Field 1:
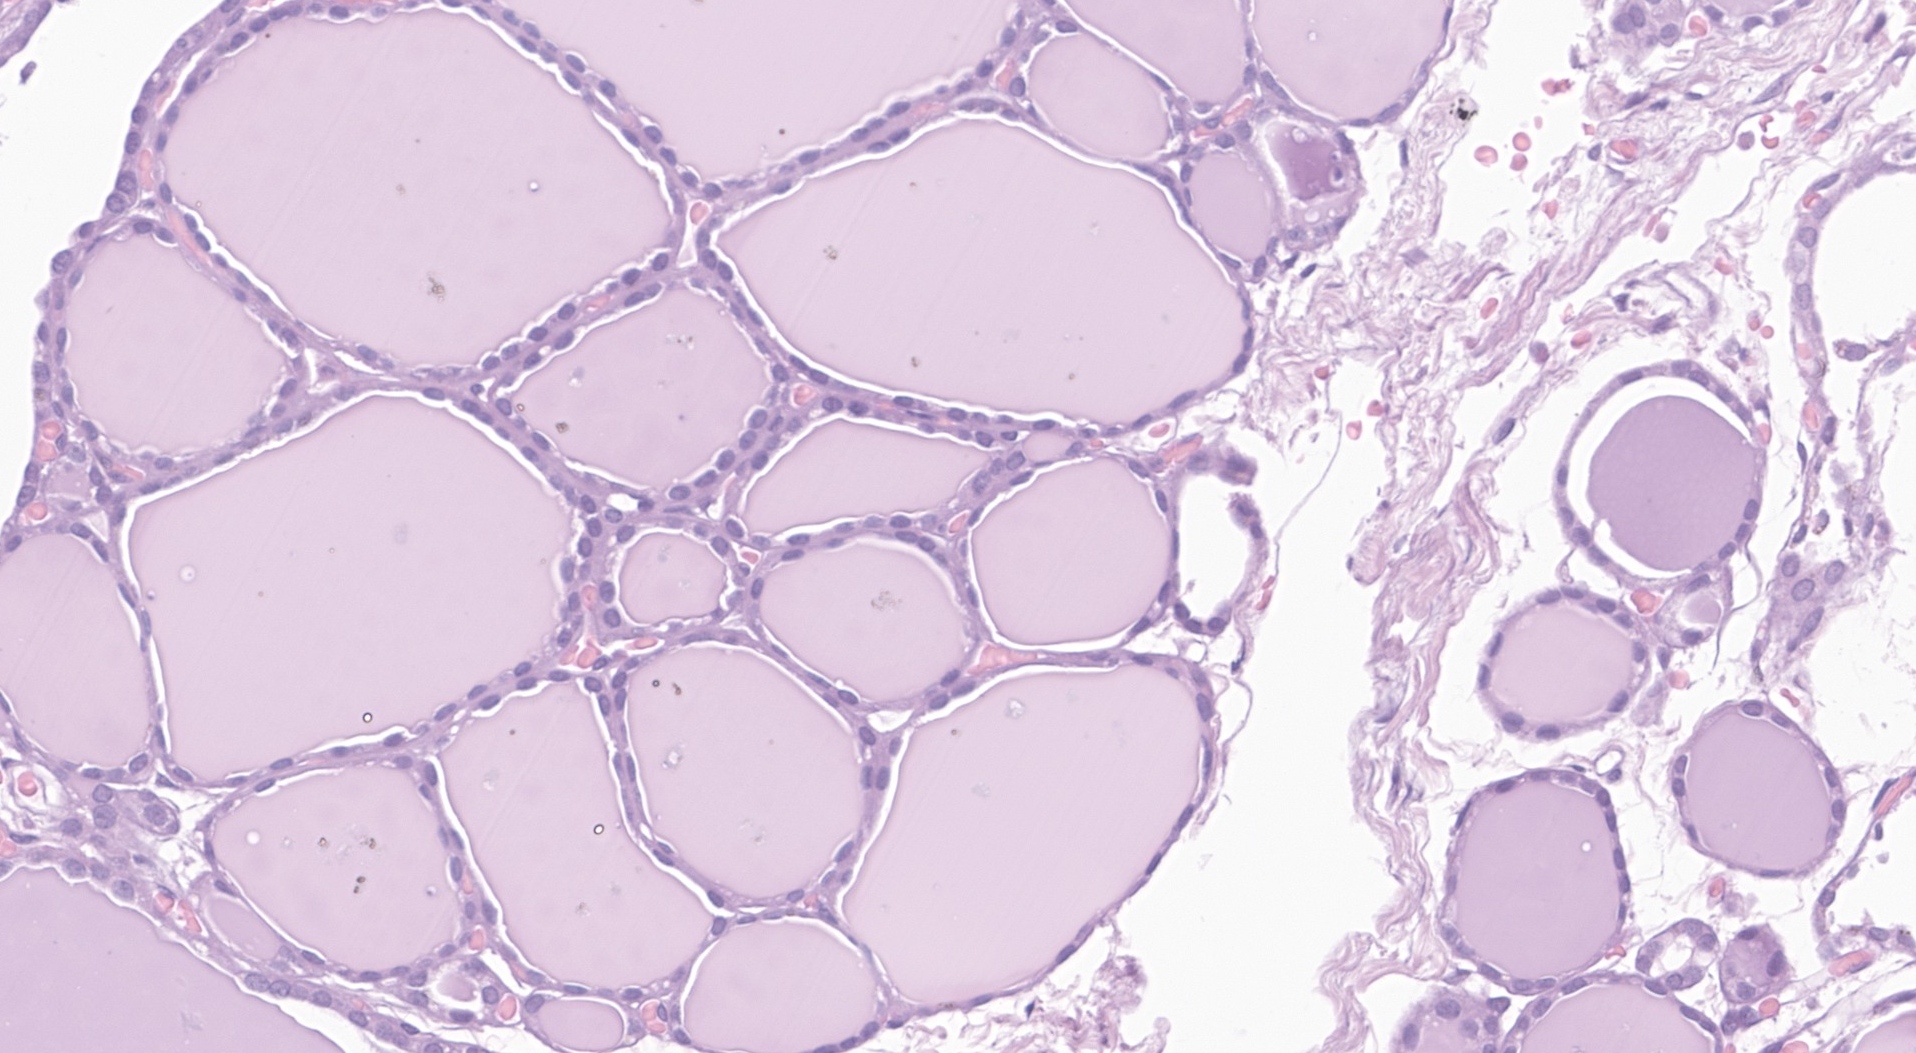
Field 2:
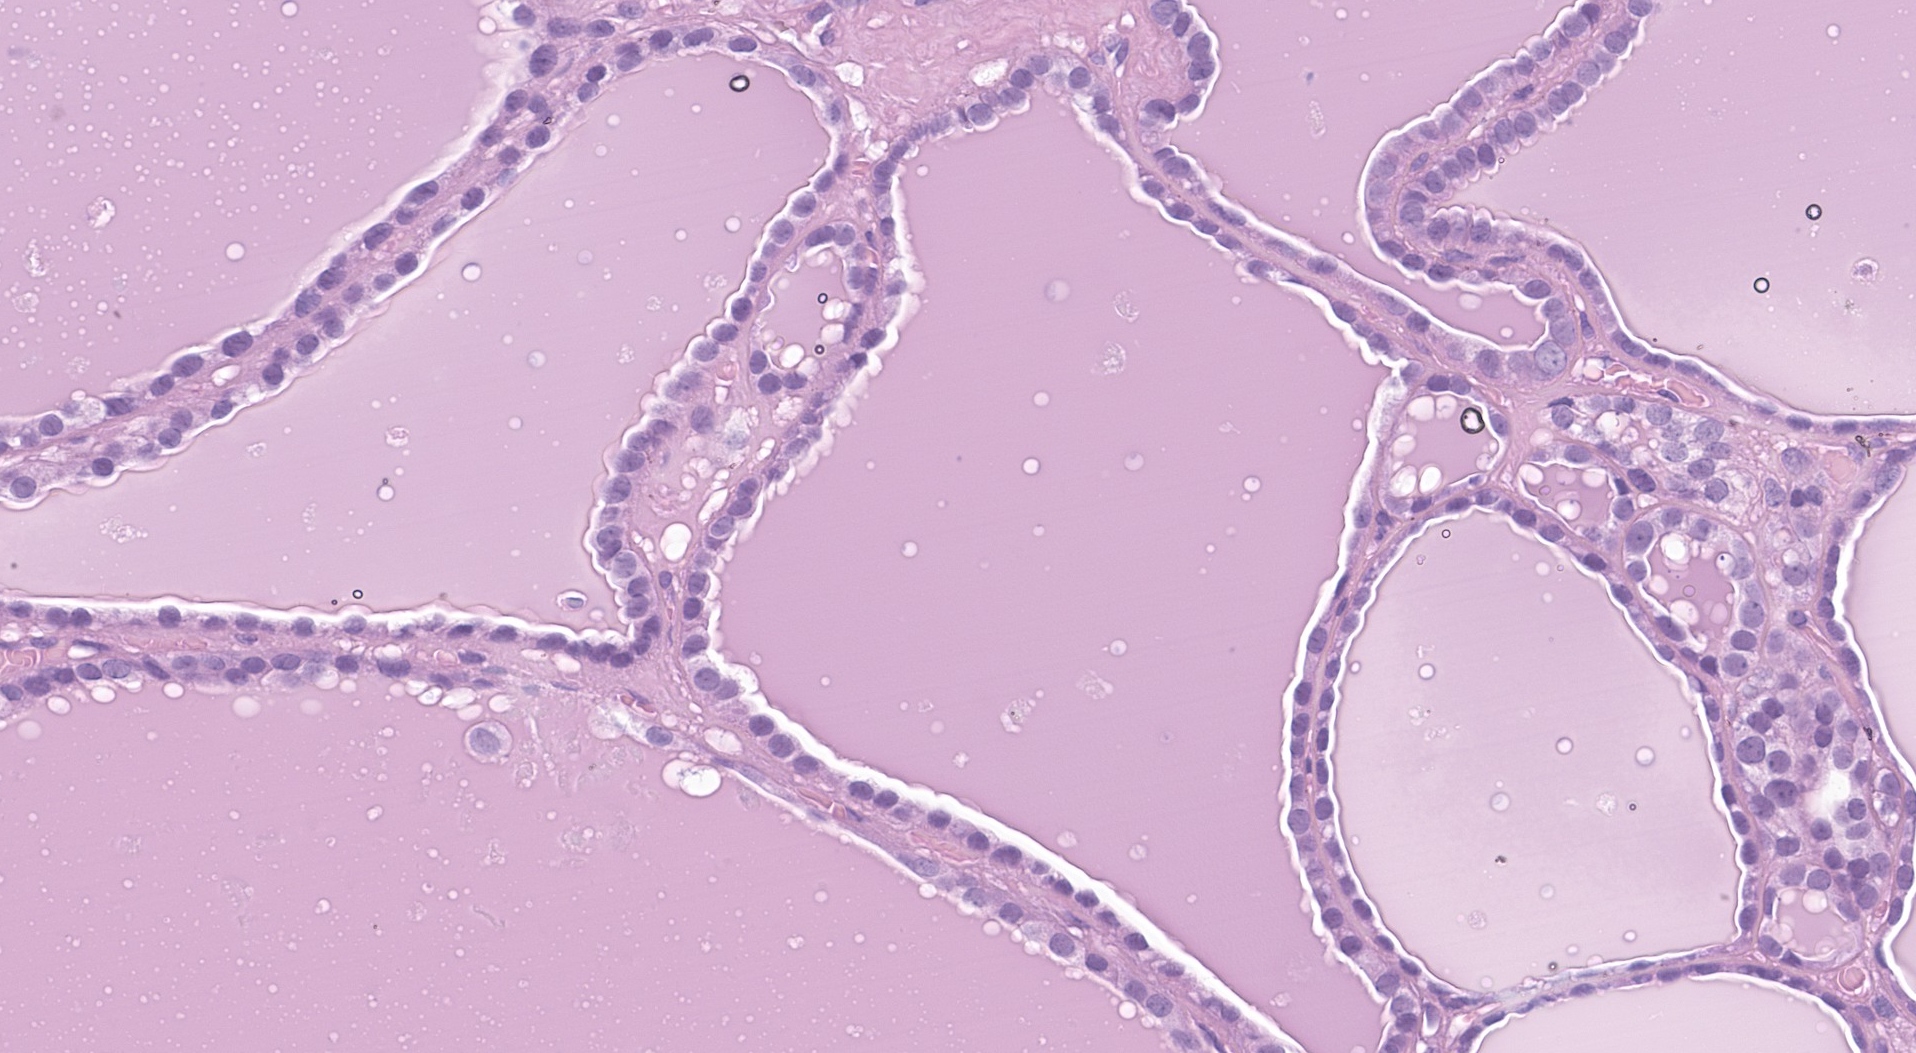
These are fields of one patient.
H&E section of a thyroid gland.
Field 1: no sign of papillary carcinoma.
Field 2: no sign of papillary carcinoma.